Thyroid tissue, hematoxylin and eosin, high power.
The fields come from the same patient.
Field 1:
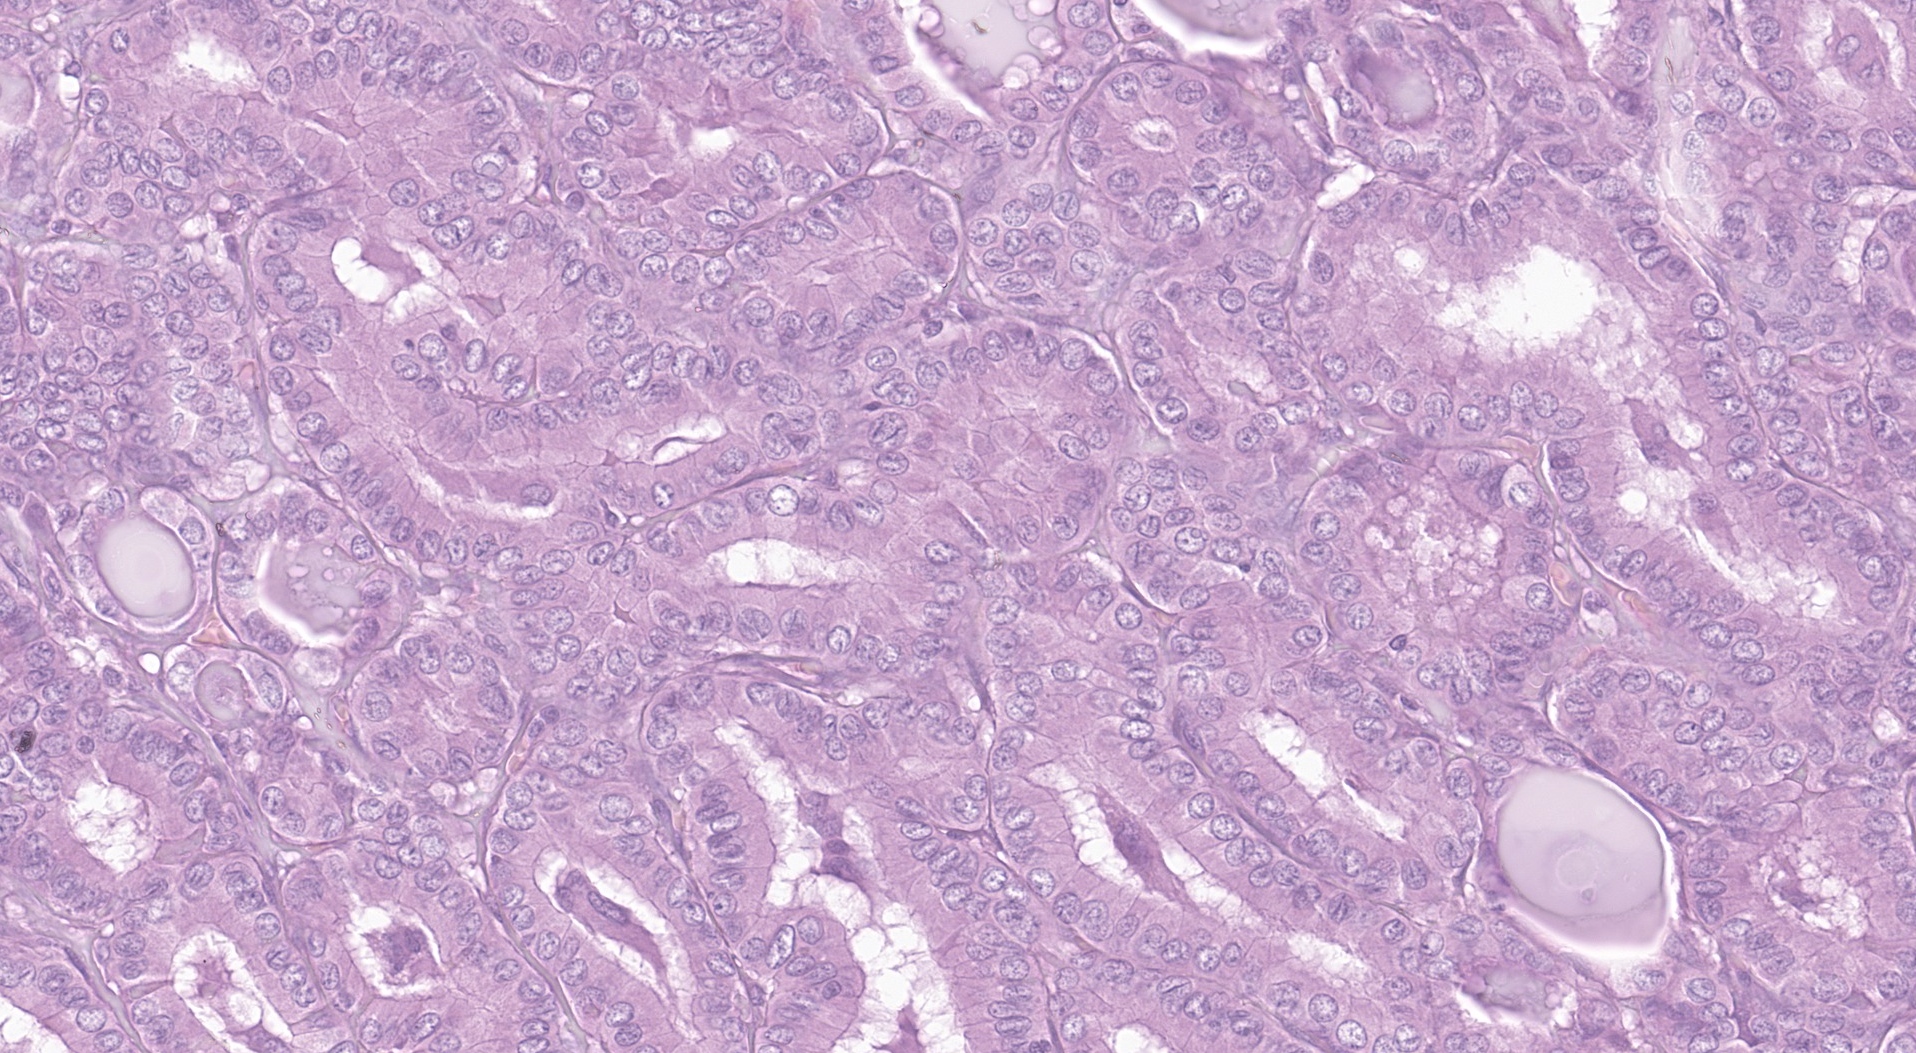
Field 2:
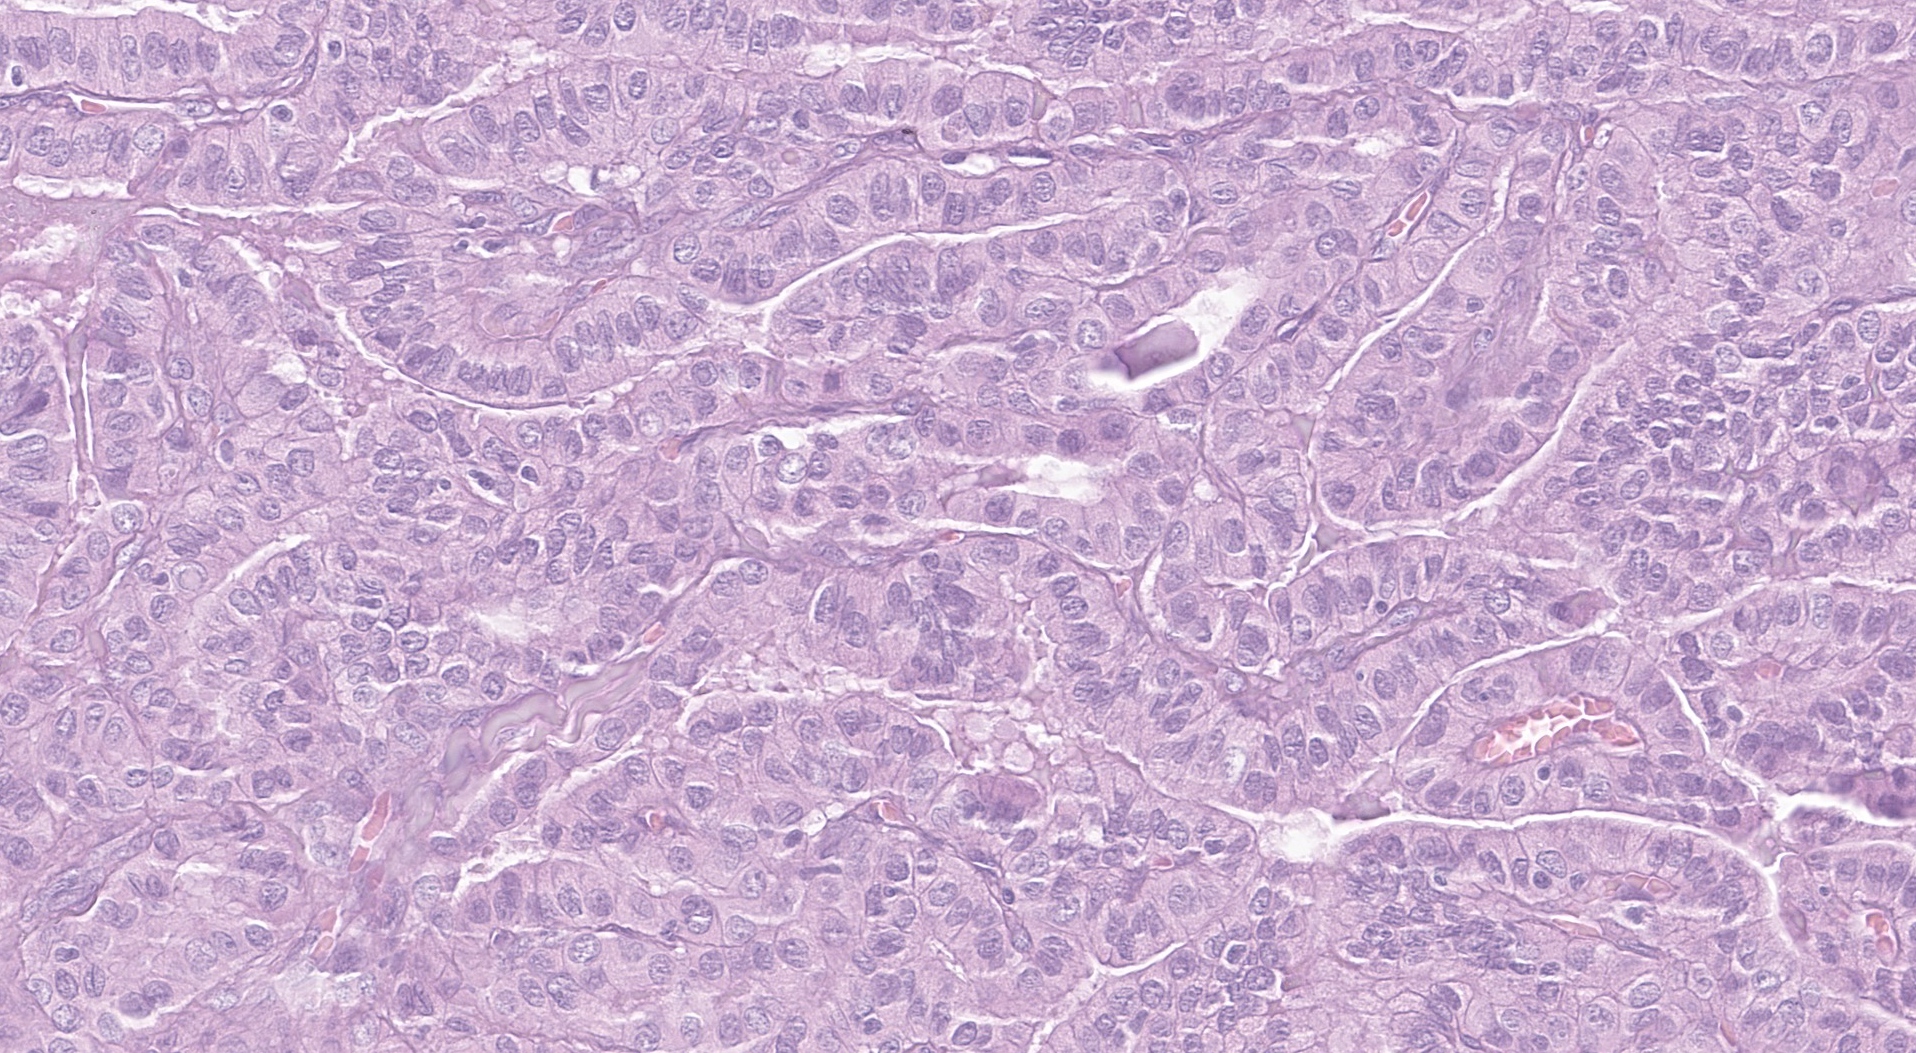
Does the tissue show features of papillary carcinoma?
Yes. The findings are consistent with papillary carcinoma of the thyroid.